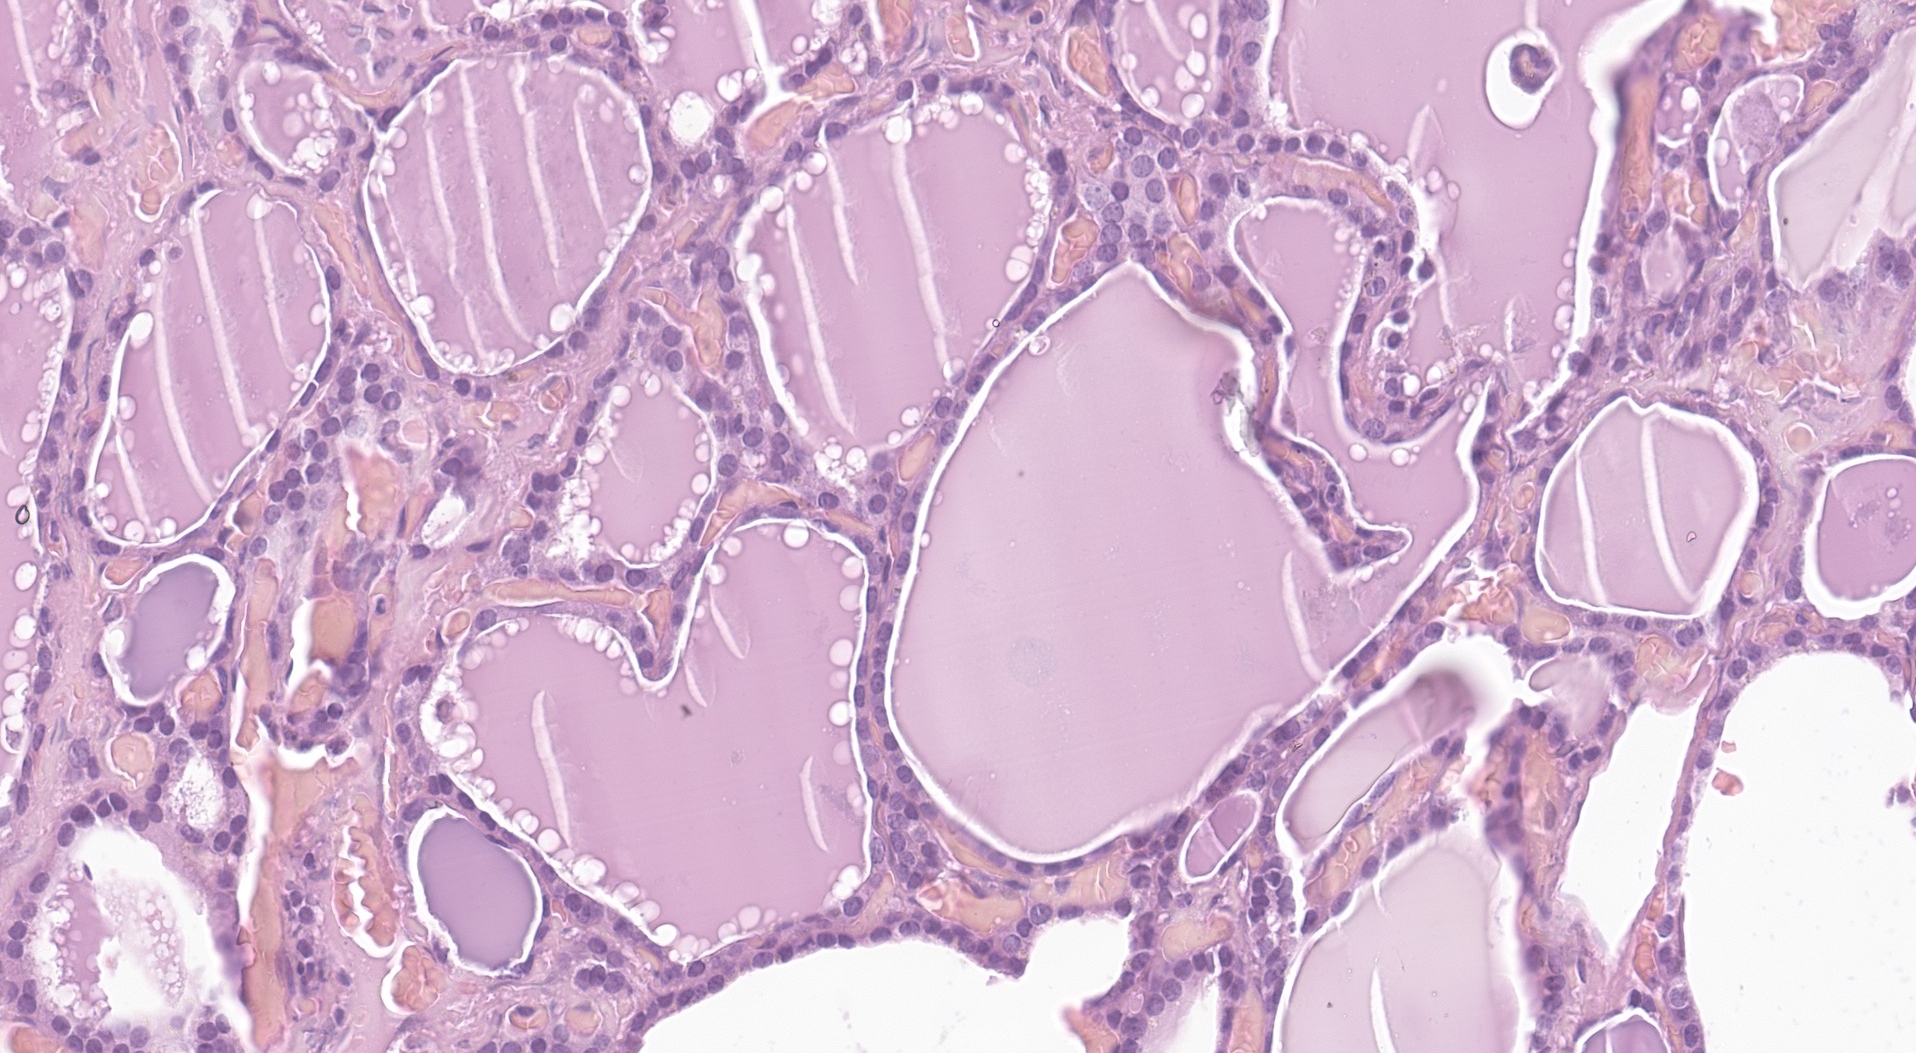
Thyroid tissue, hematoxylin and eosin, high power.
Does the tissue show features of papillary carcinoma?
No. There are no features of papillary thyroid carcinoma.